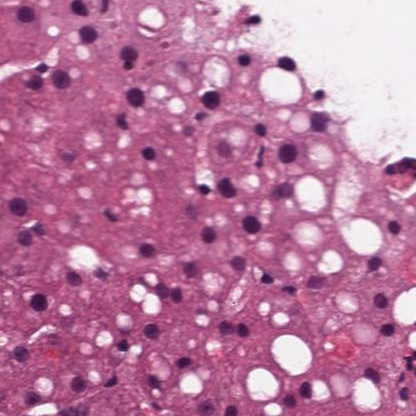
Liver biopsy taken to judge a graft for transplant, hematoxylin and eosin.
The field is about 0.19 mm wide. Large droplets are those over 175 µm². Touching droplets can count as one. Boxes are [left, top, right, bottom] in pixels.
Fat droplets take up about 11% of the tissue in this field, mostly small droplets by area: 4 large droplets (about 2.9% of the tissue) and about 65 small droplets.
The large droplets:
[260, 68, 303, 103]
[270, 335, 311, 374]
[294, 175, 324, 213]
[344, 217, 383, 254]